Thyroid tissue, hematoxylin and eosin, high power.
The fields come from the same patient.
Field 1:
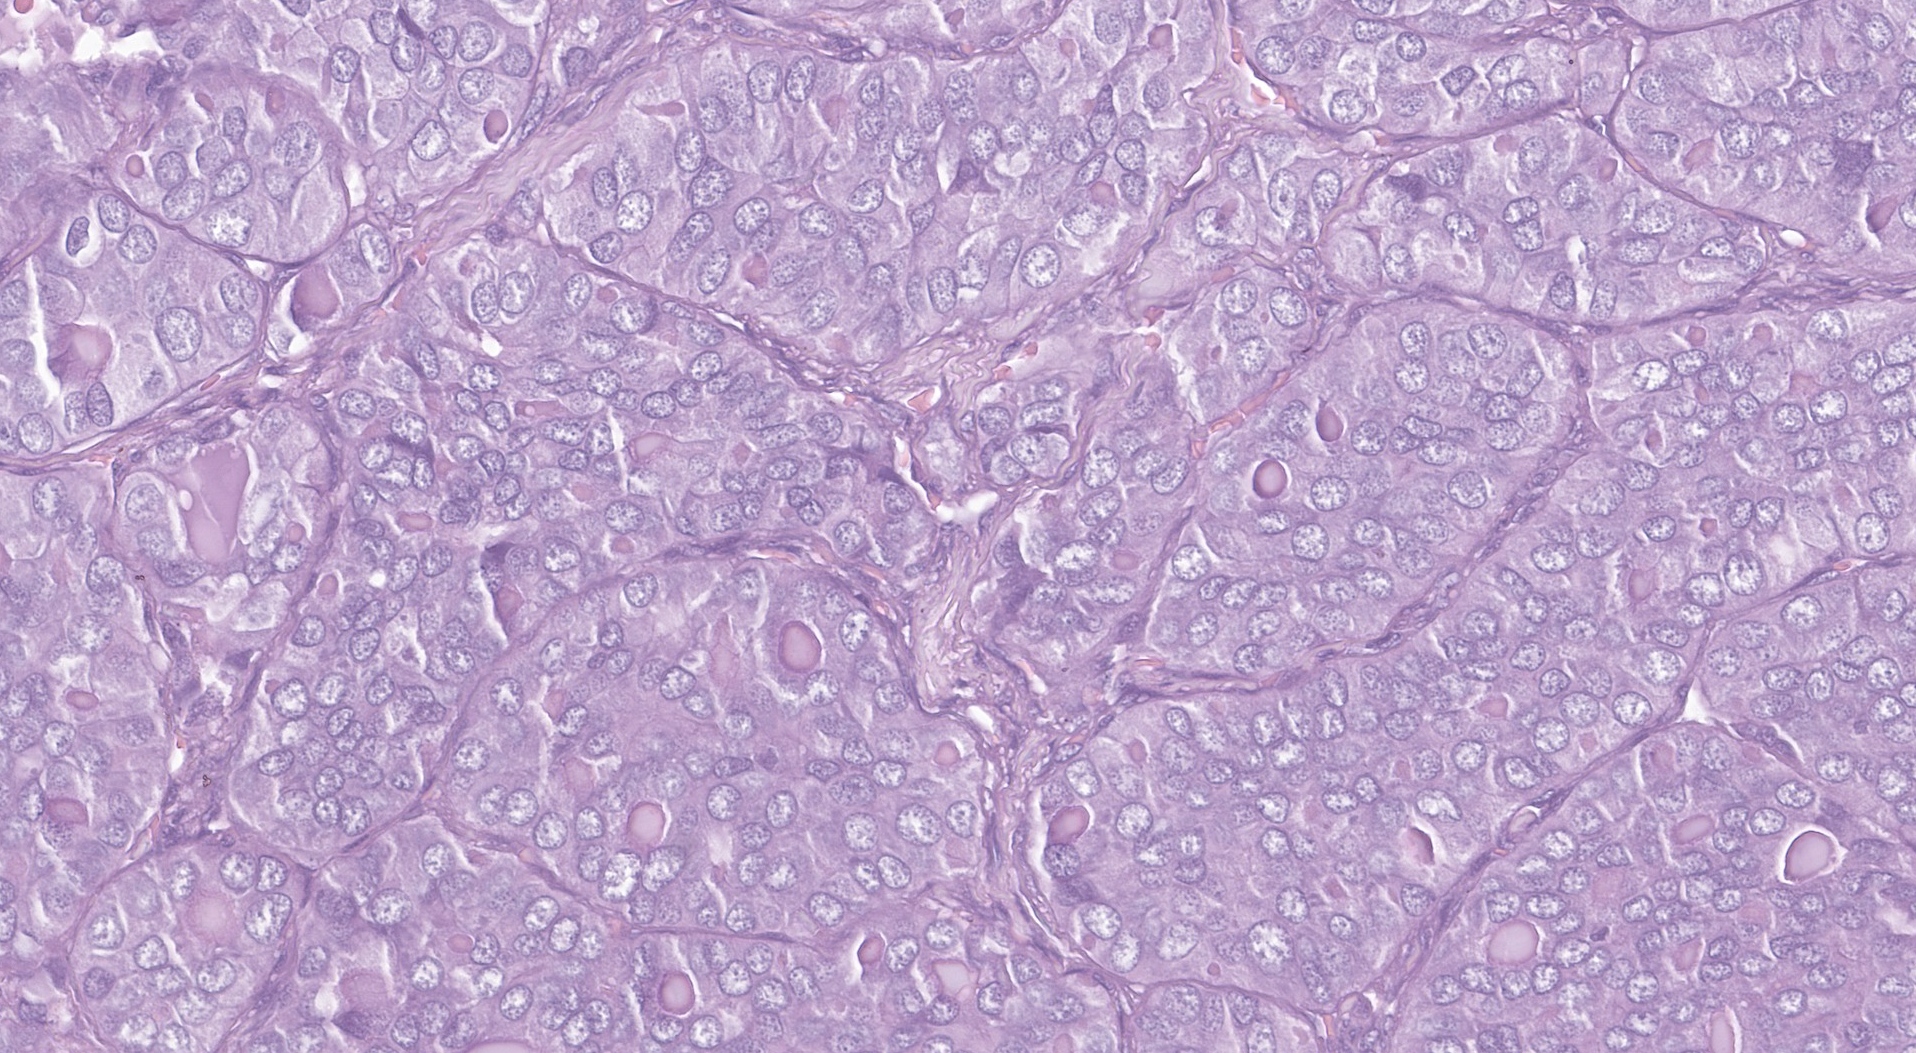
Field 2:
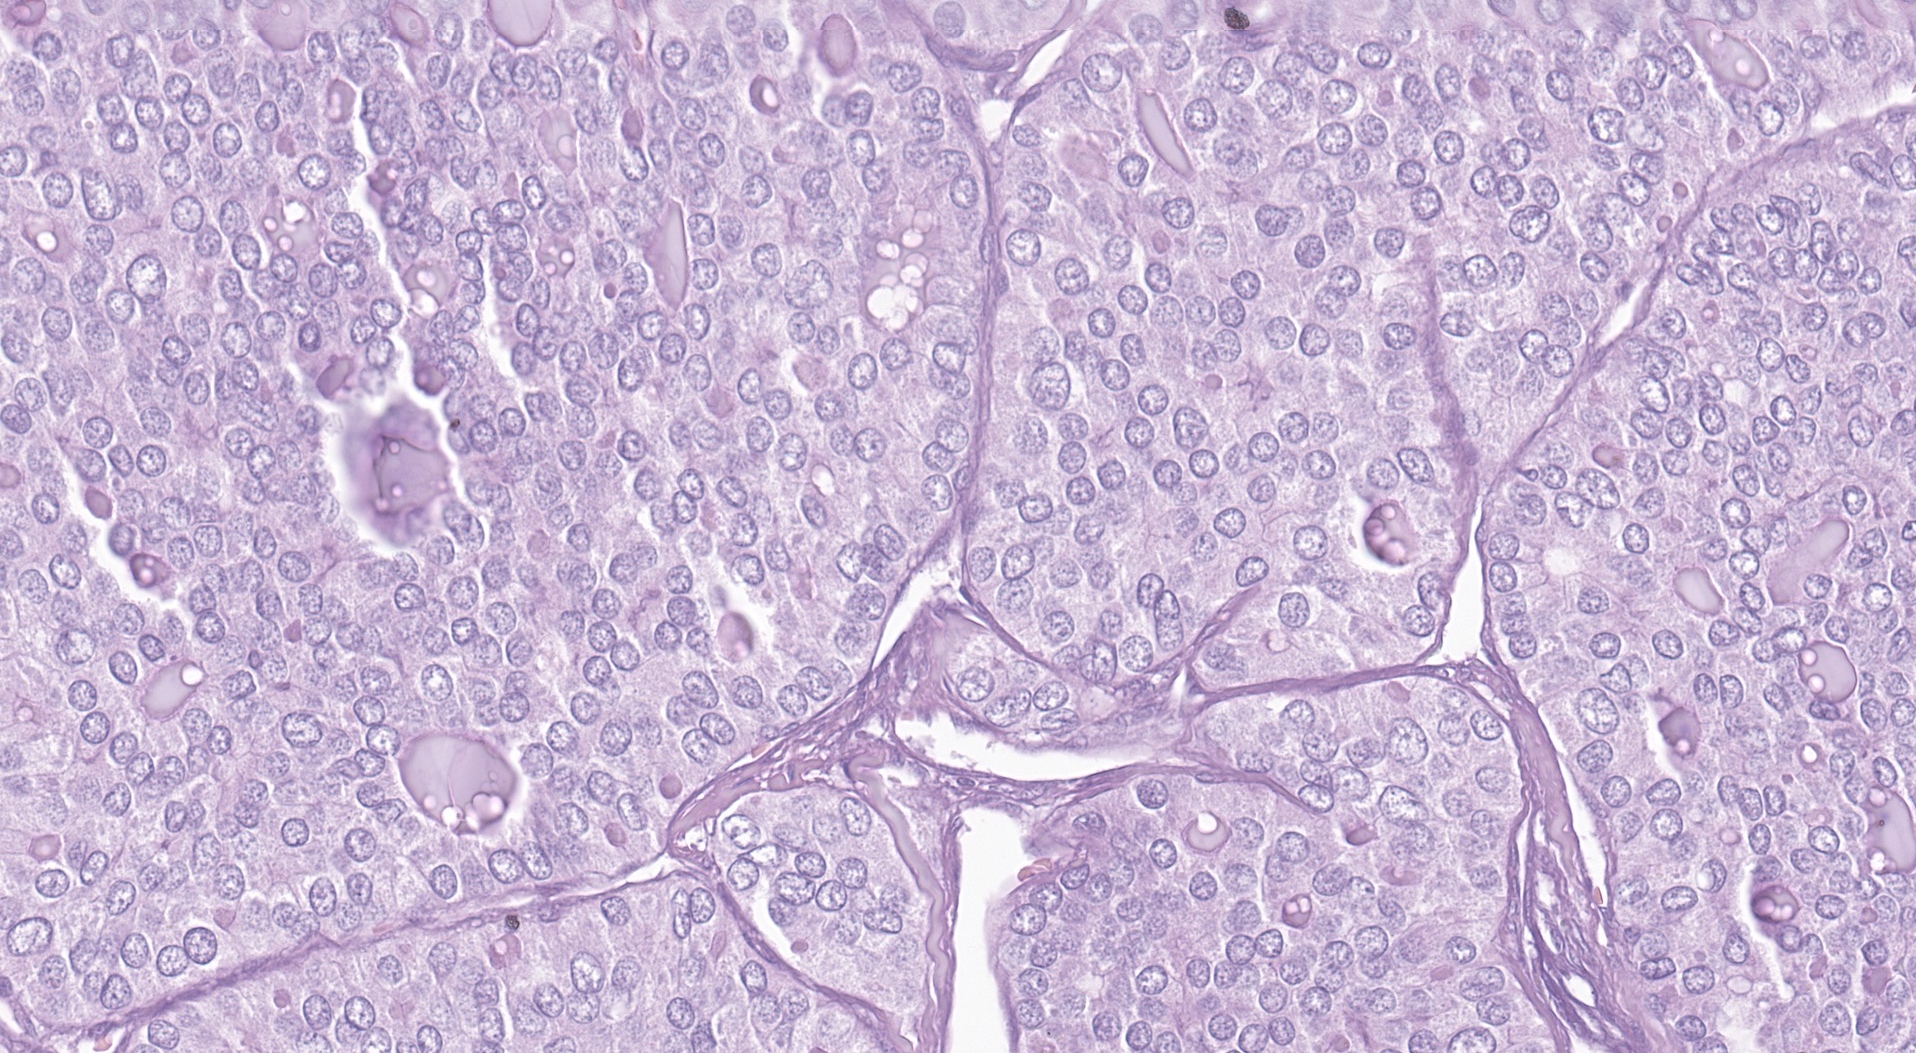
Field 1: features of papillary thyroid carcinoma (PTC).
Field 2: features of papillary thyroid carcinoma (PTC).